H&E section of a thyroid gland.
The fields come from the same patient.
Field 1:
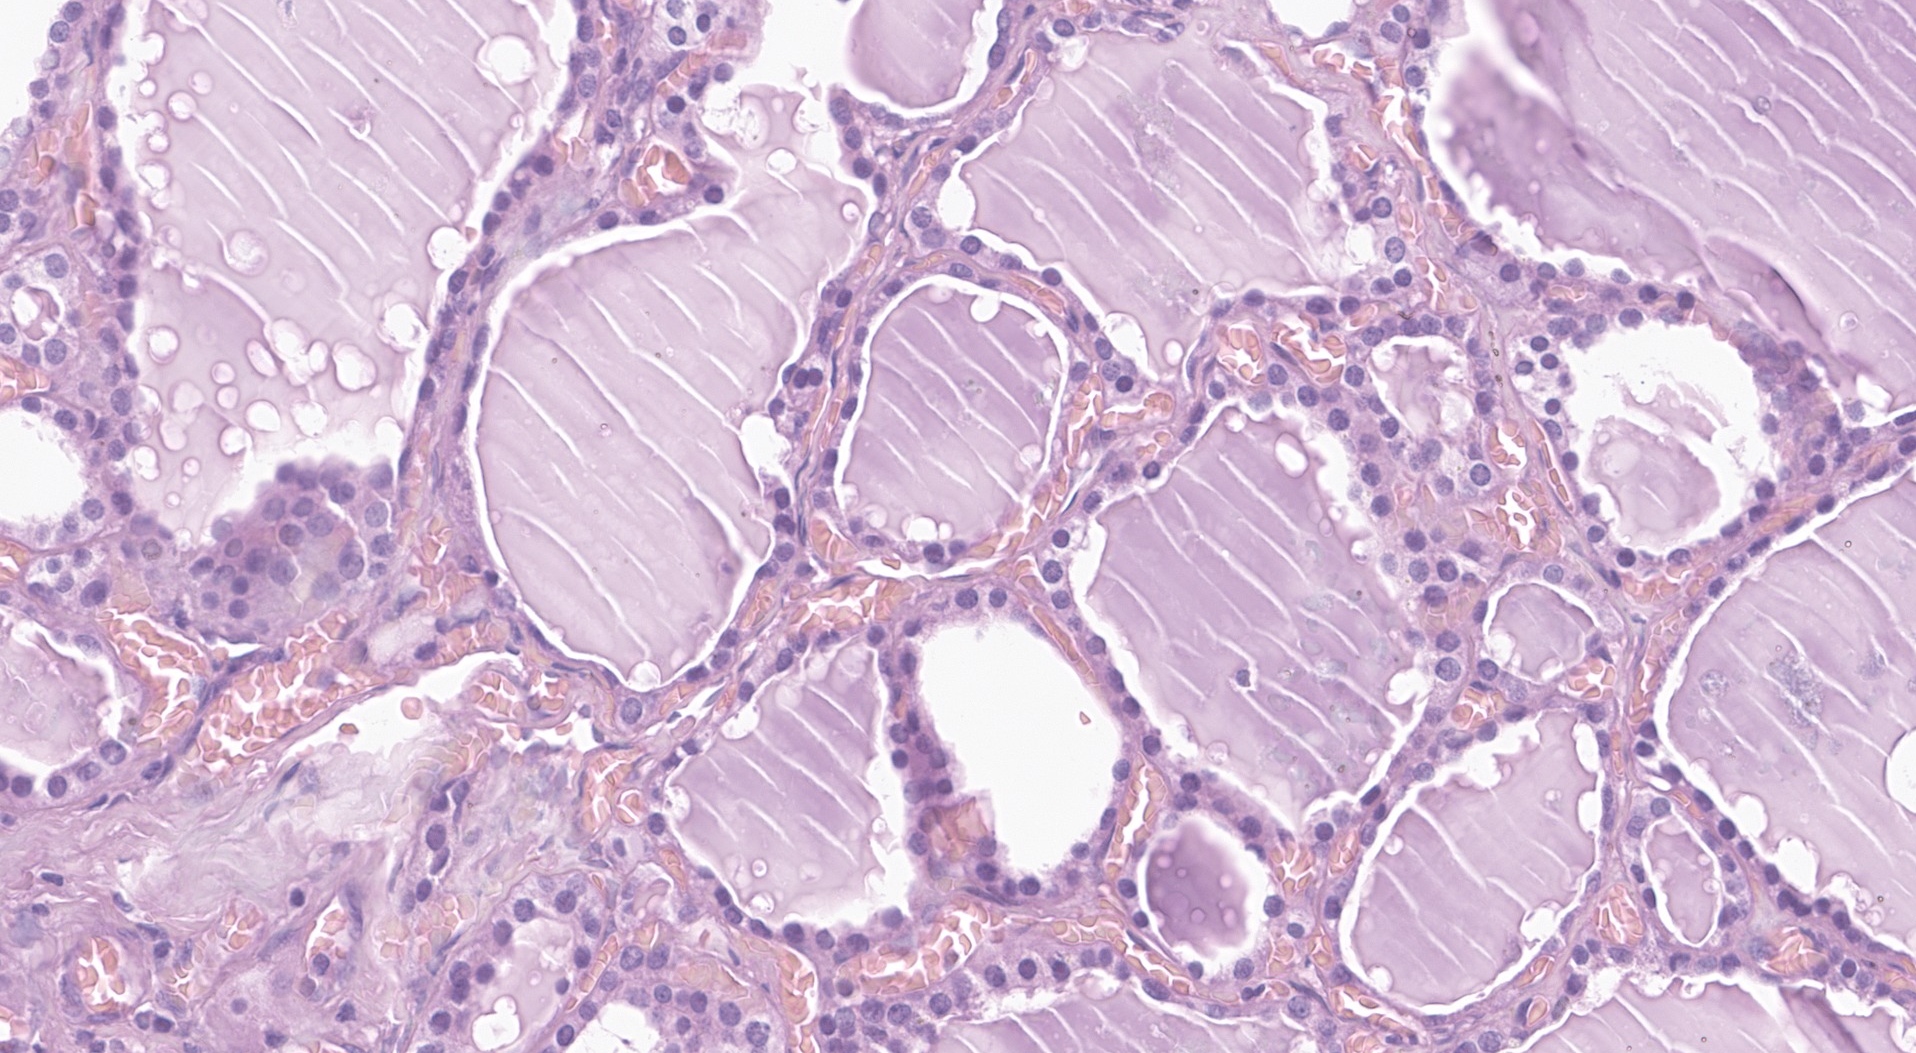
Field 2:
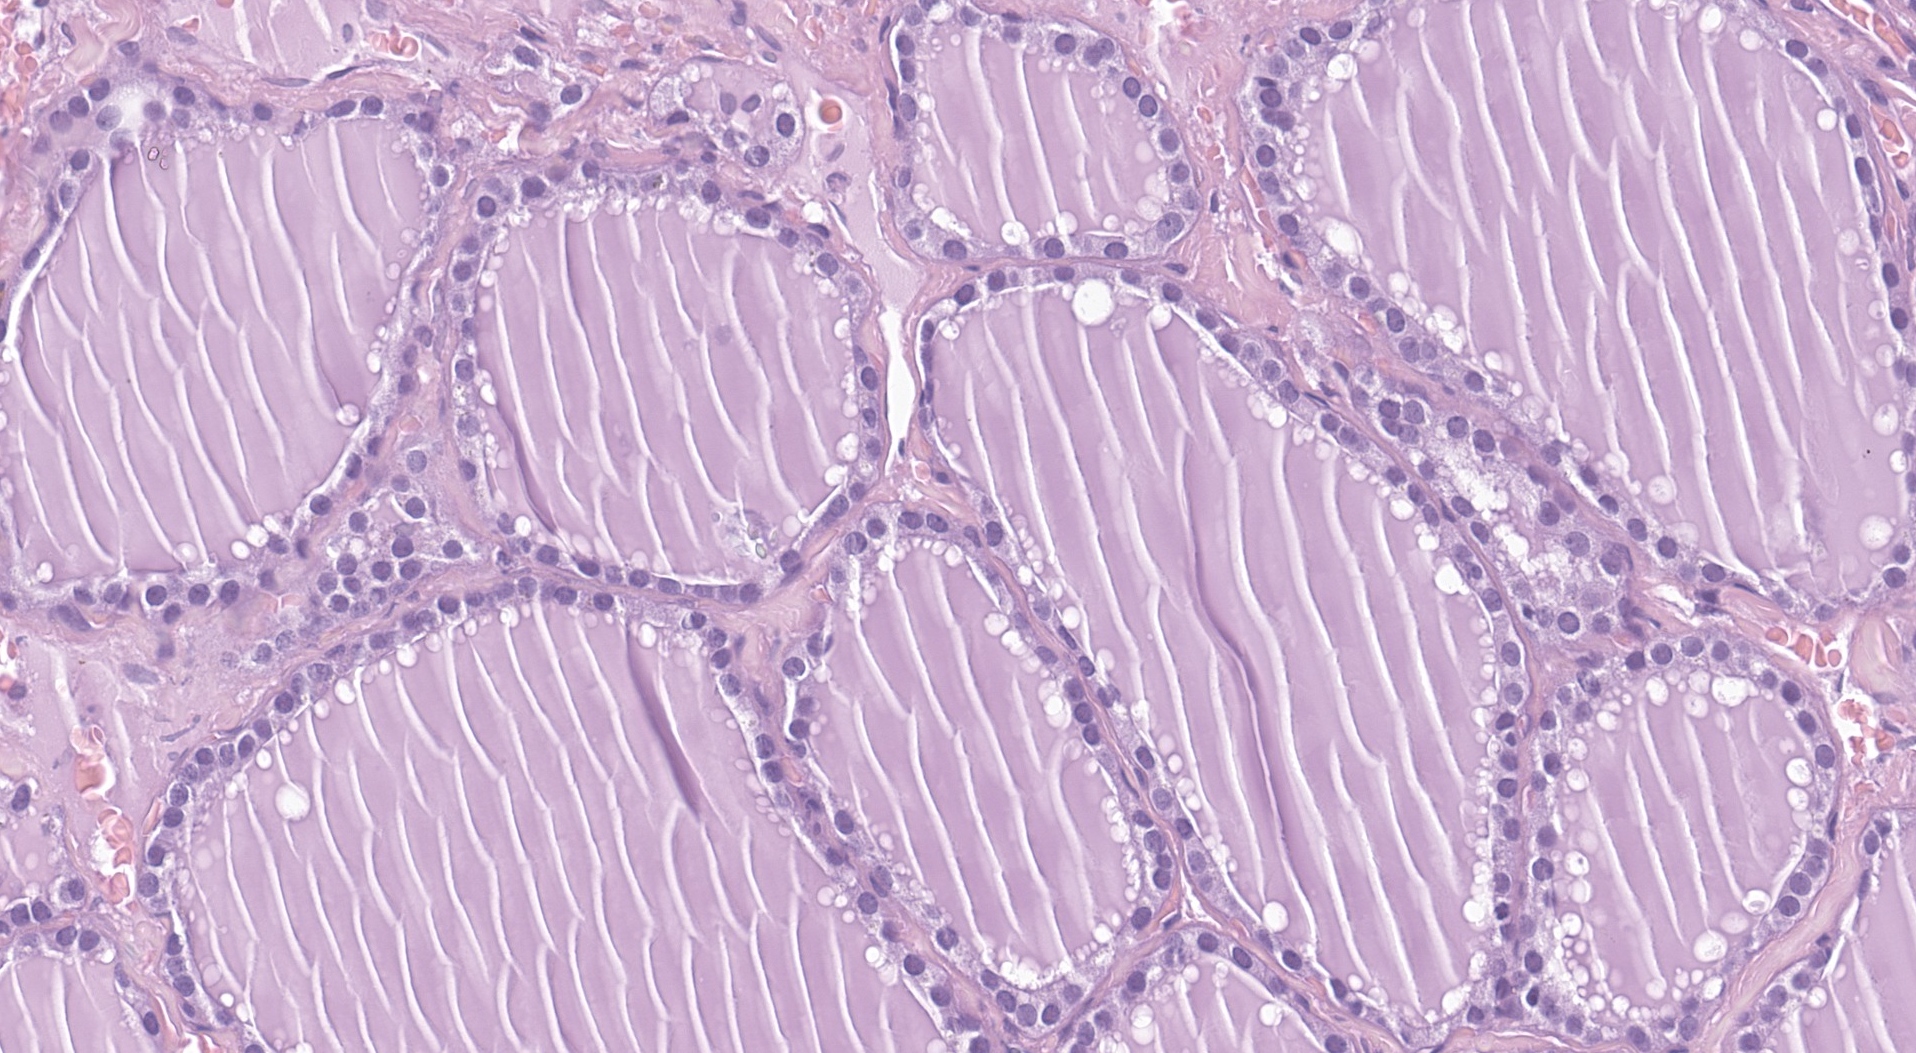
Findings: no features of papillary thyroid carcinoma.